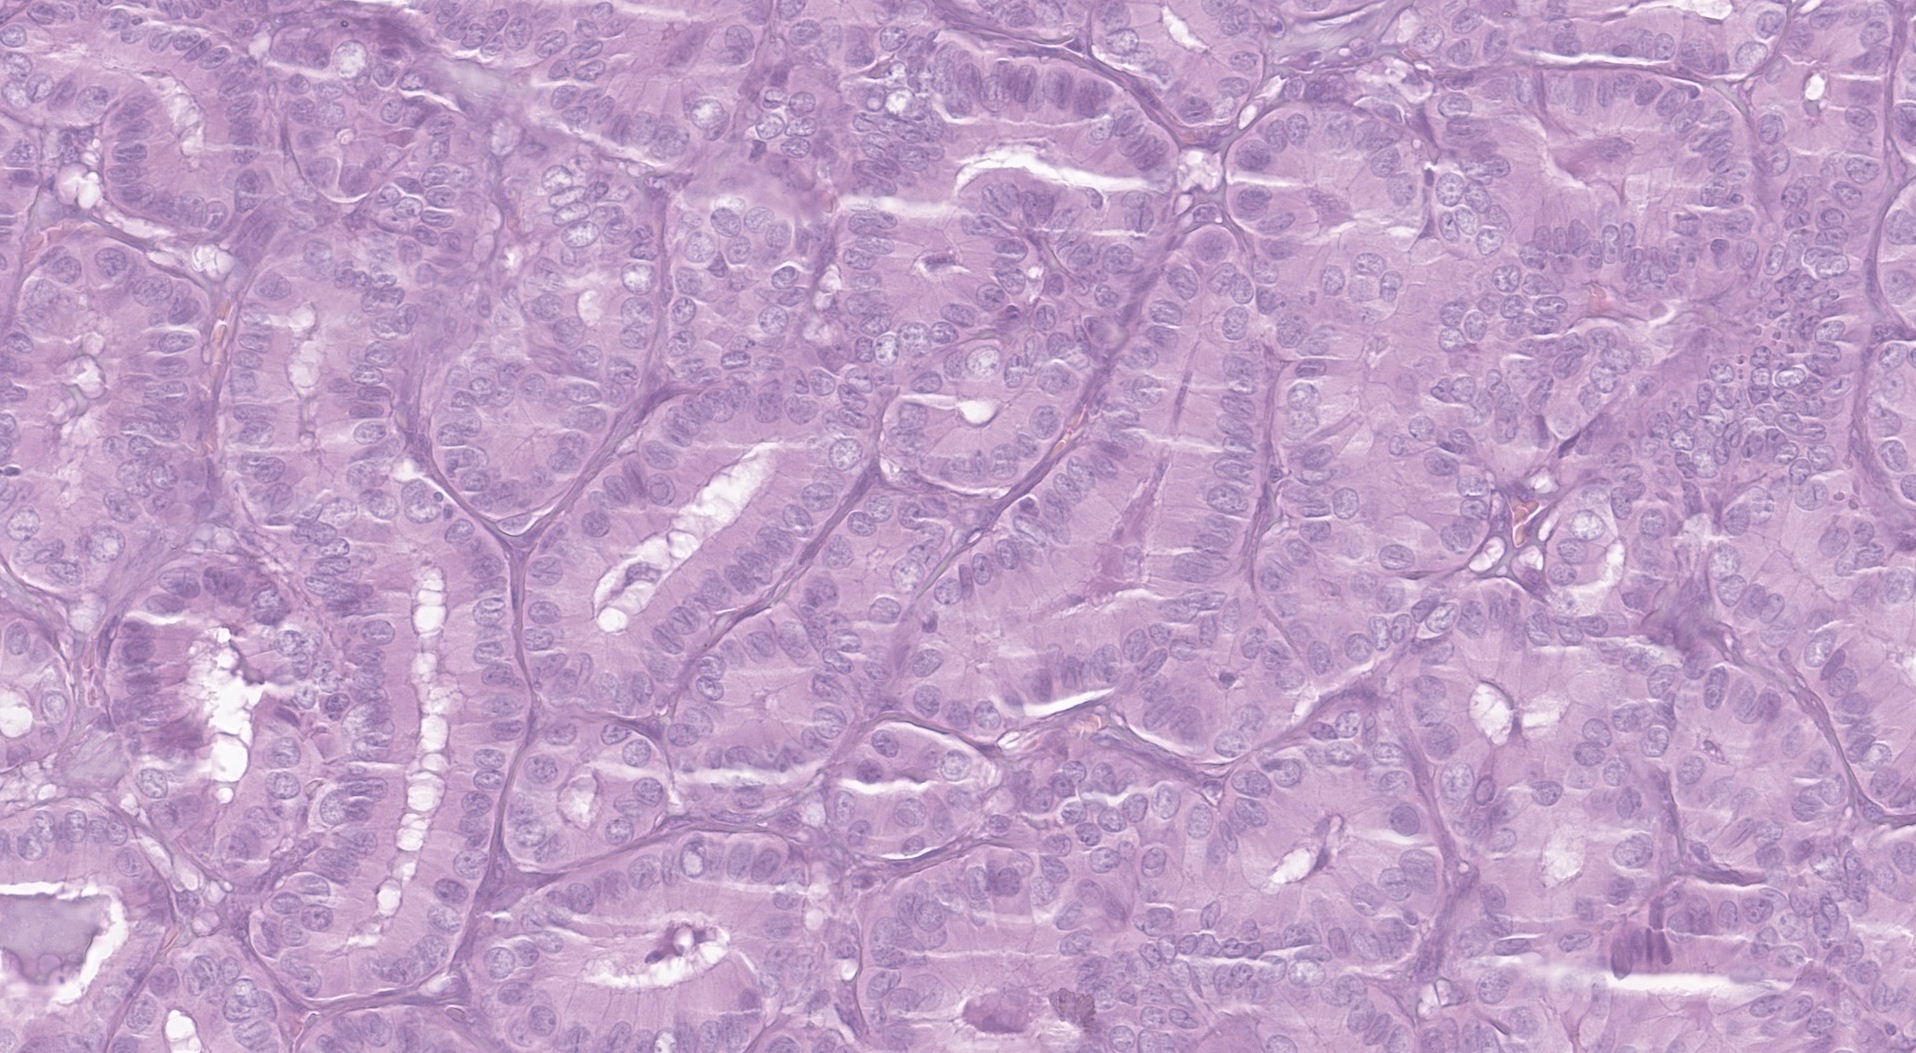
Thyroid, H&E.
The findings are consistent with papillary carcinoma of the thyroid.